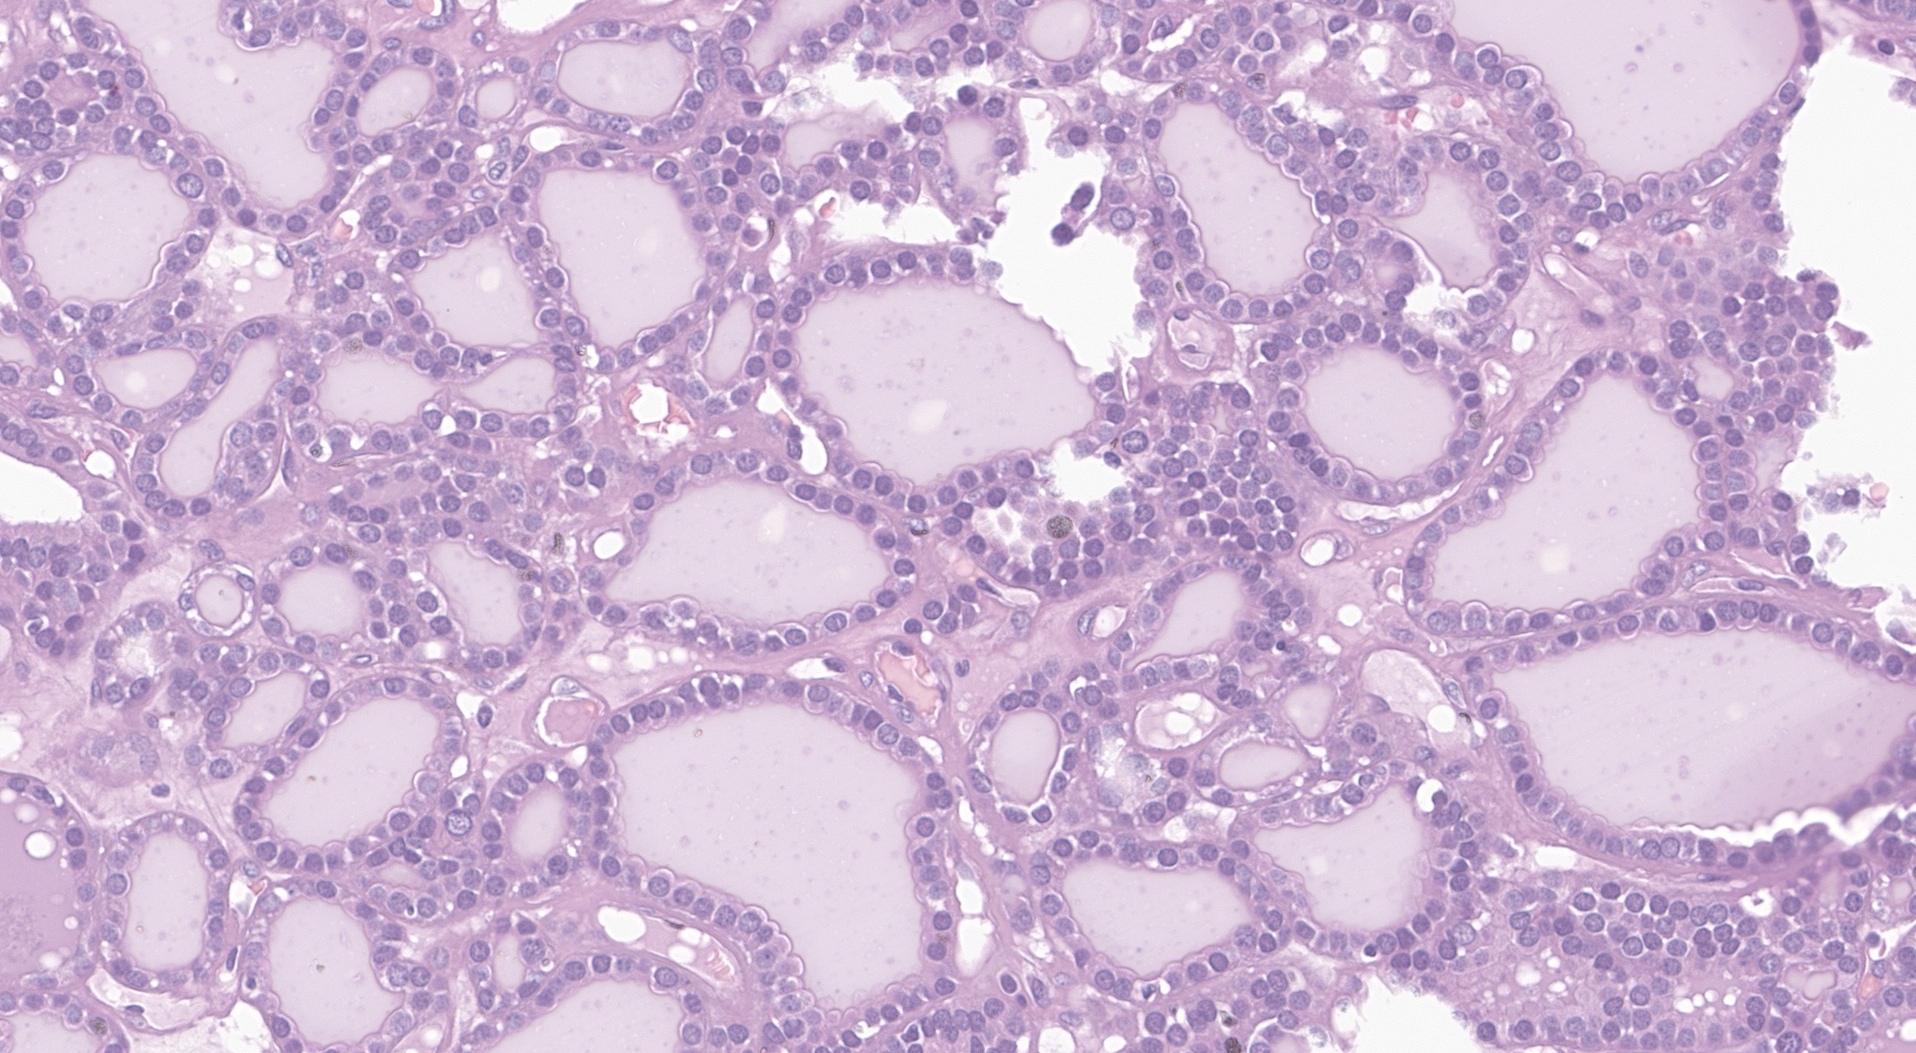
Thyroid, H&E.
This thyroid tissue does not look like papillary carcinoma.